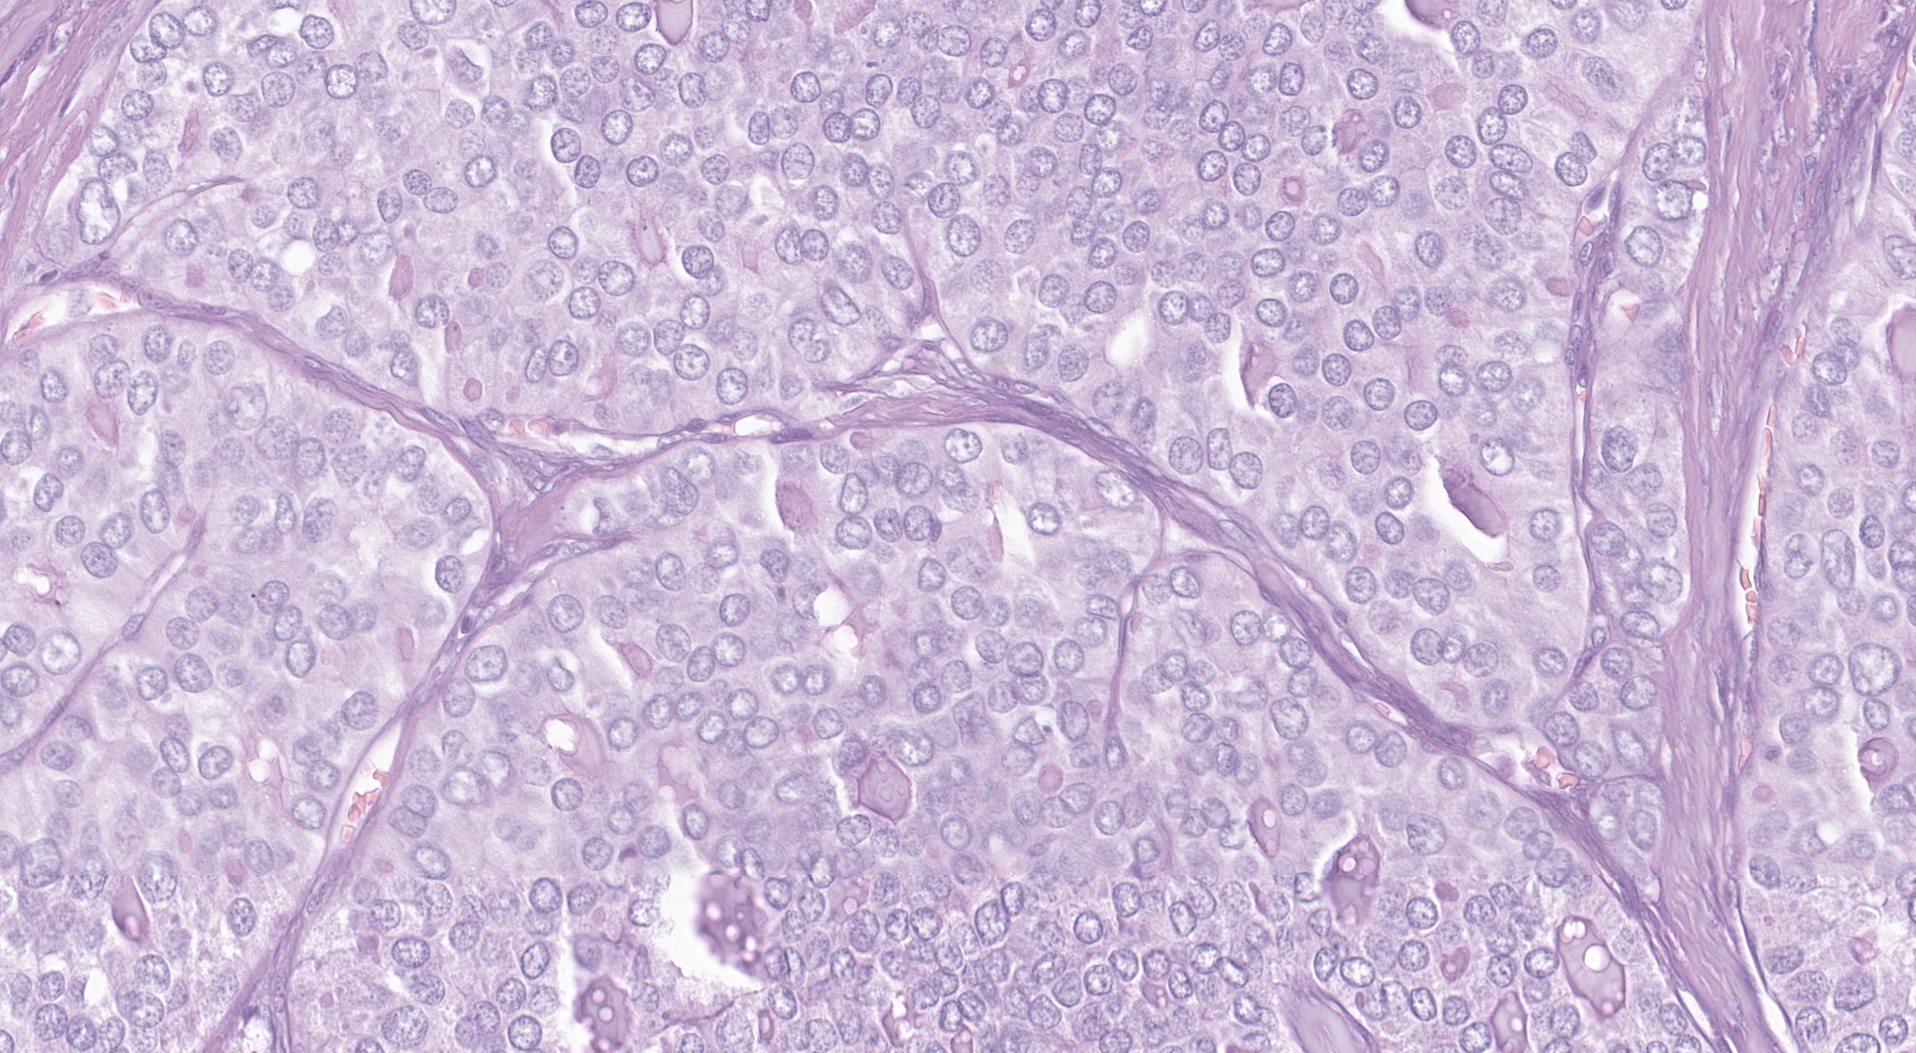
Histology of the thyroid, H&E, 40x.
Findings: consistent with papillary carcinoma.